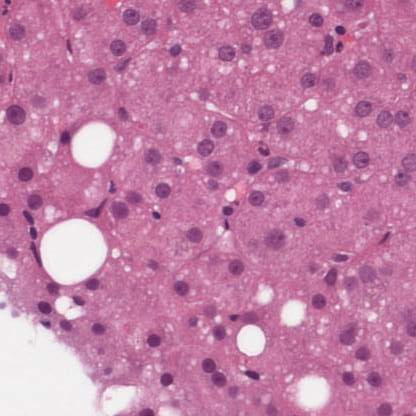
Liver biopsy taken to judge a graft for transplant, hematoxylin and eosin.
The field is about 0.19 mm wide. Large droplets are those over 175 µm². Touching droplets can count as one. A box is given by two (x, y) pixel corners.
Steatosis: about 6% of the tissue area
Pattern: a mix of large and small droplets
Droplets: 3 large fat droplets (about 4% of the tissue) and about 60 small fat droplets
Large fat droplets:
(39, 221)-(105, 285)
(73, 123)-(116, 167)
(291, 374)-(331, 413)